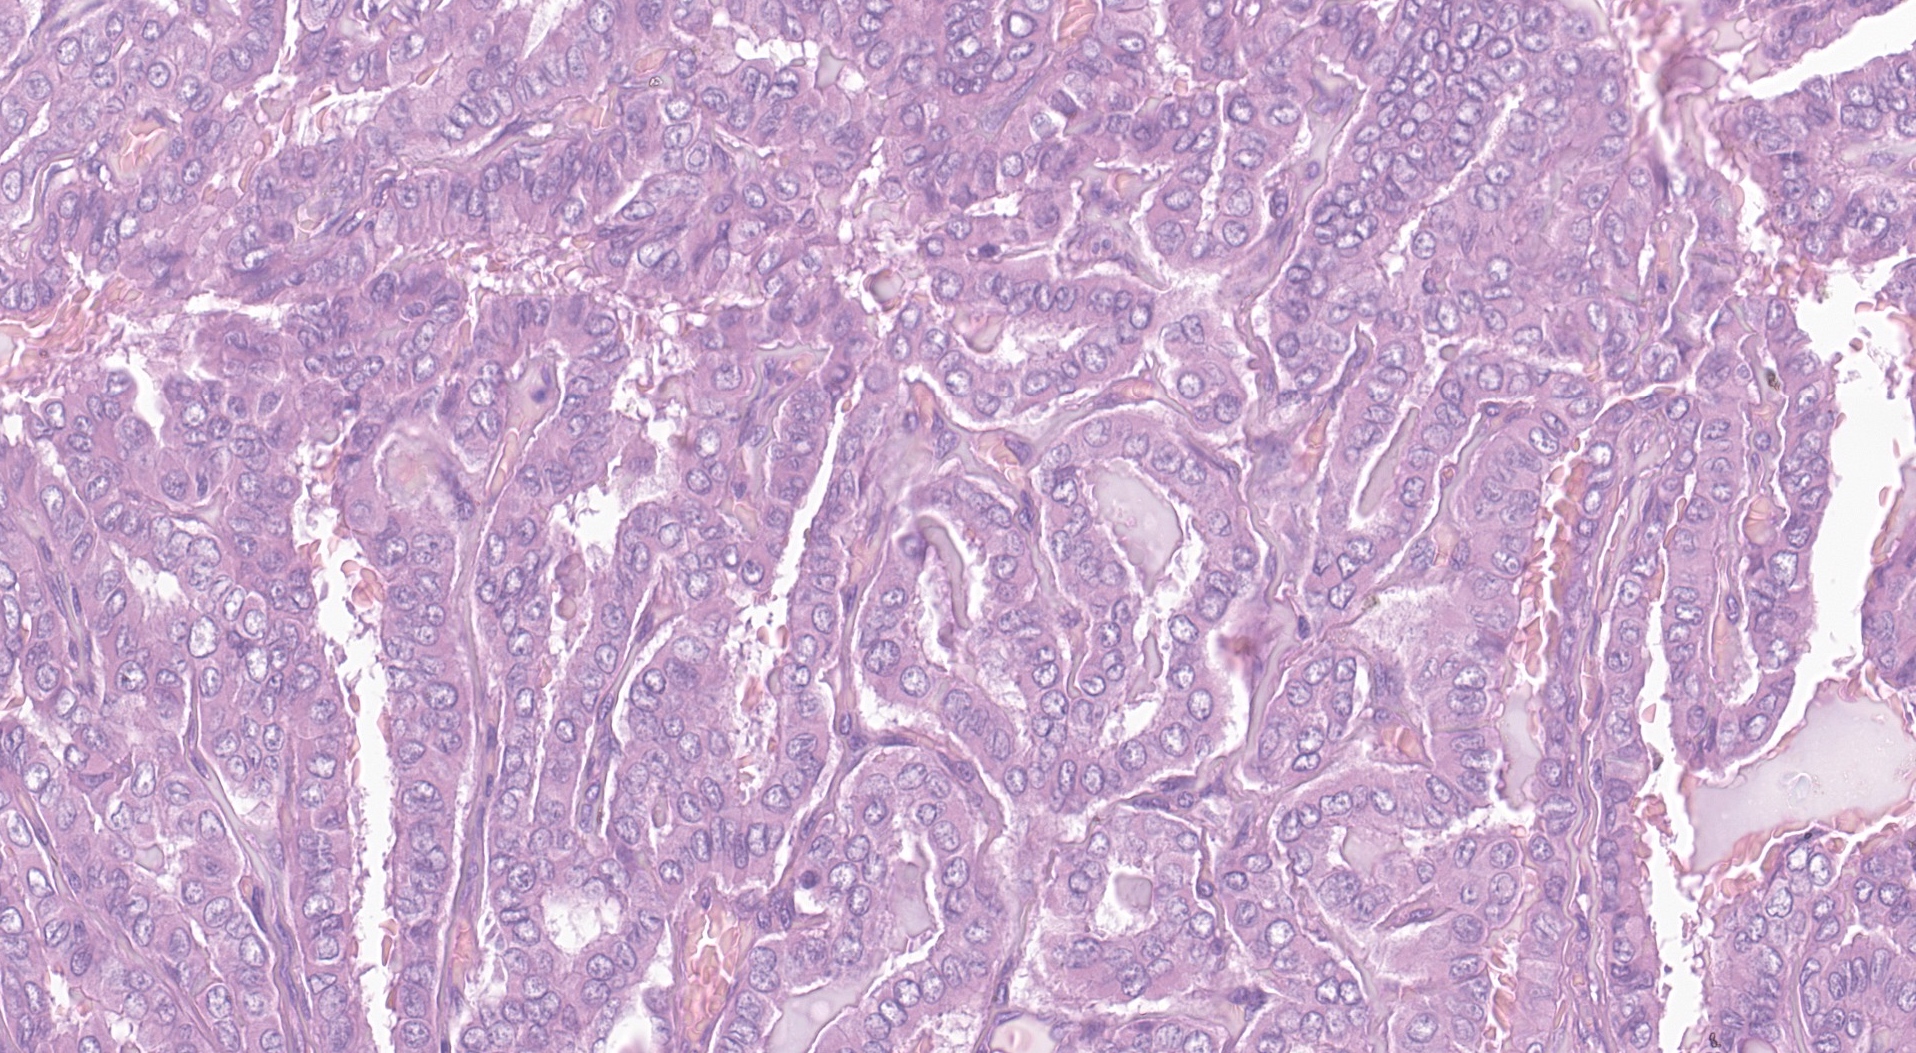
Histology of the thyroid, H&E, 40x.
The appearance is that of papillary thyroid carcinoma.